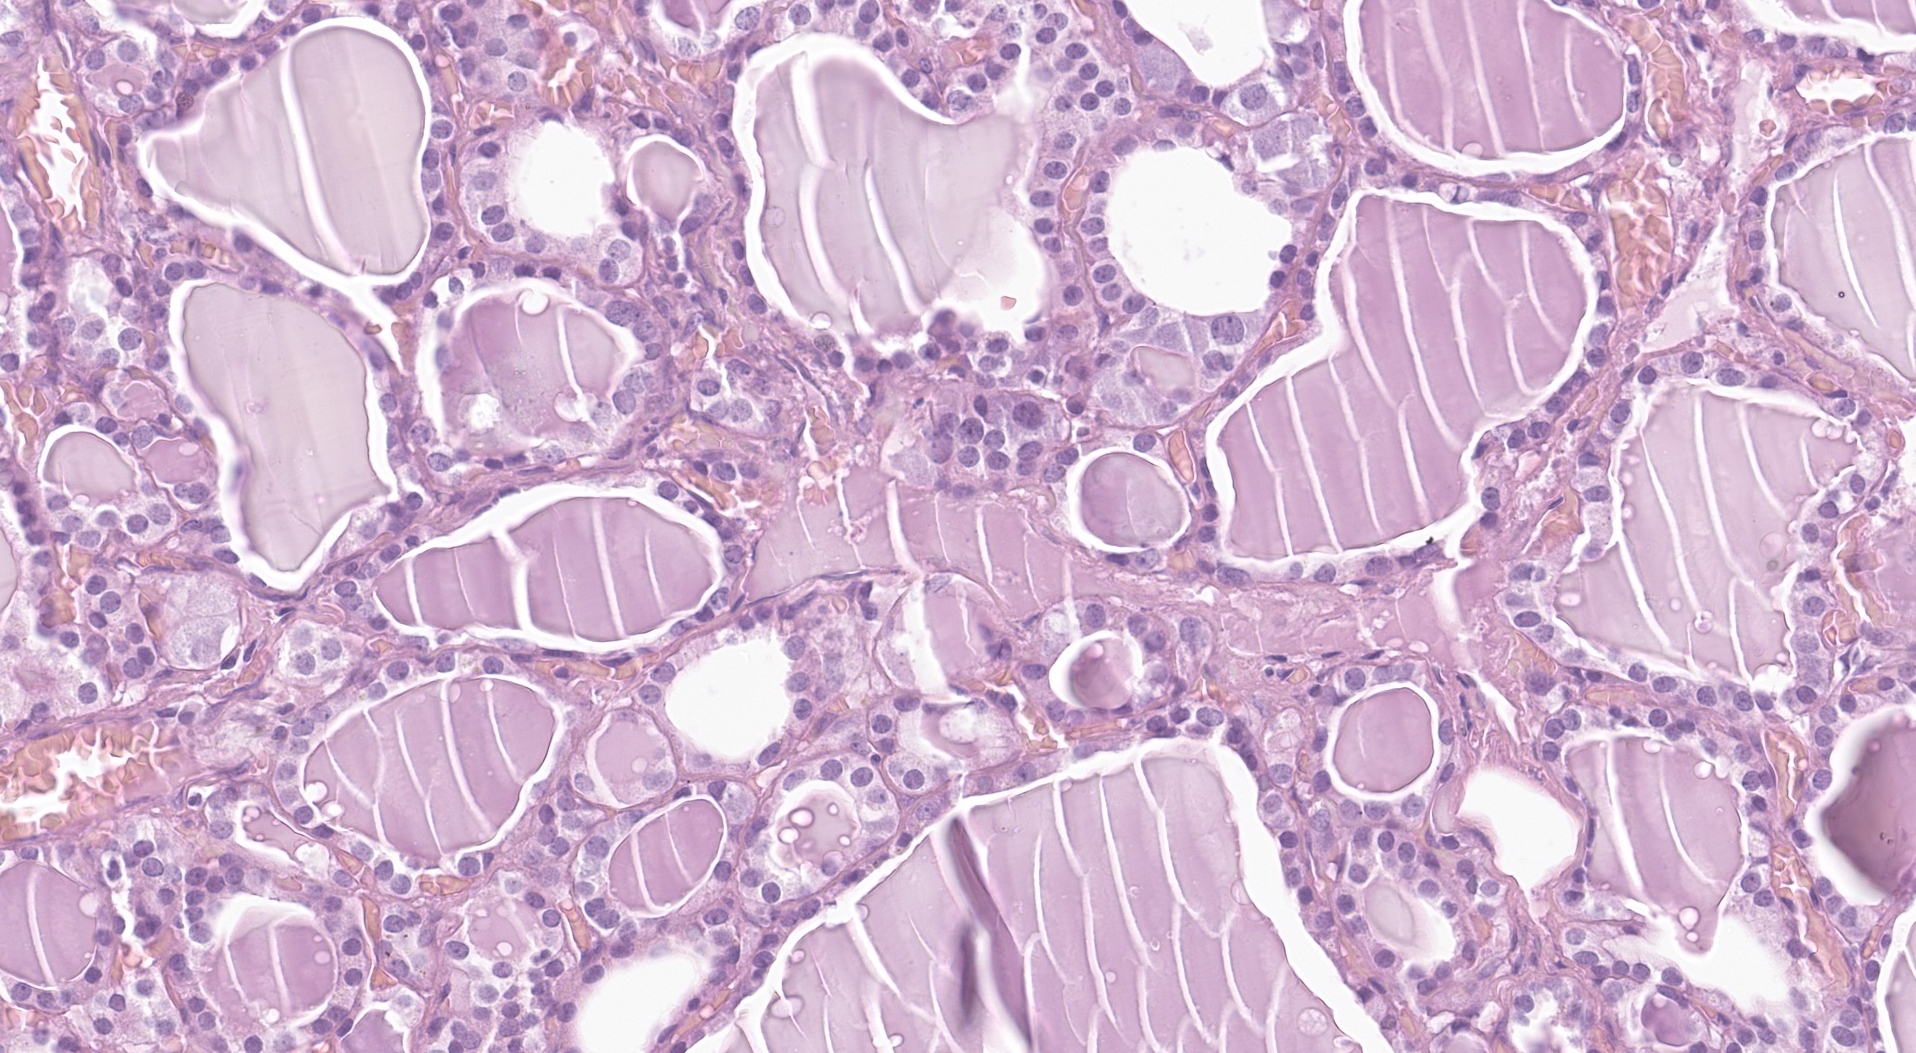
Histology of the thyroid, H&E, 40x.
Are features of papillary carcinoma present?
No. Features of papillary thyroid carcinoma are not seen.